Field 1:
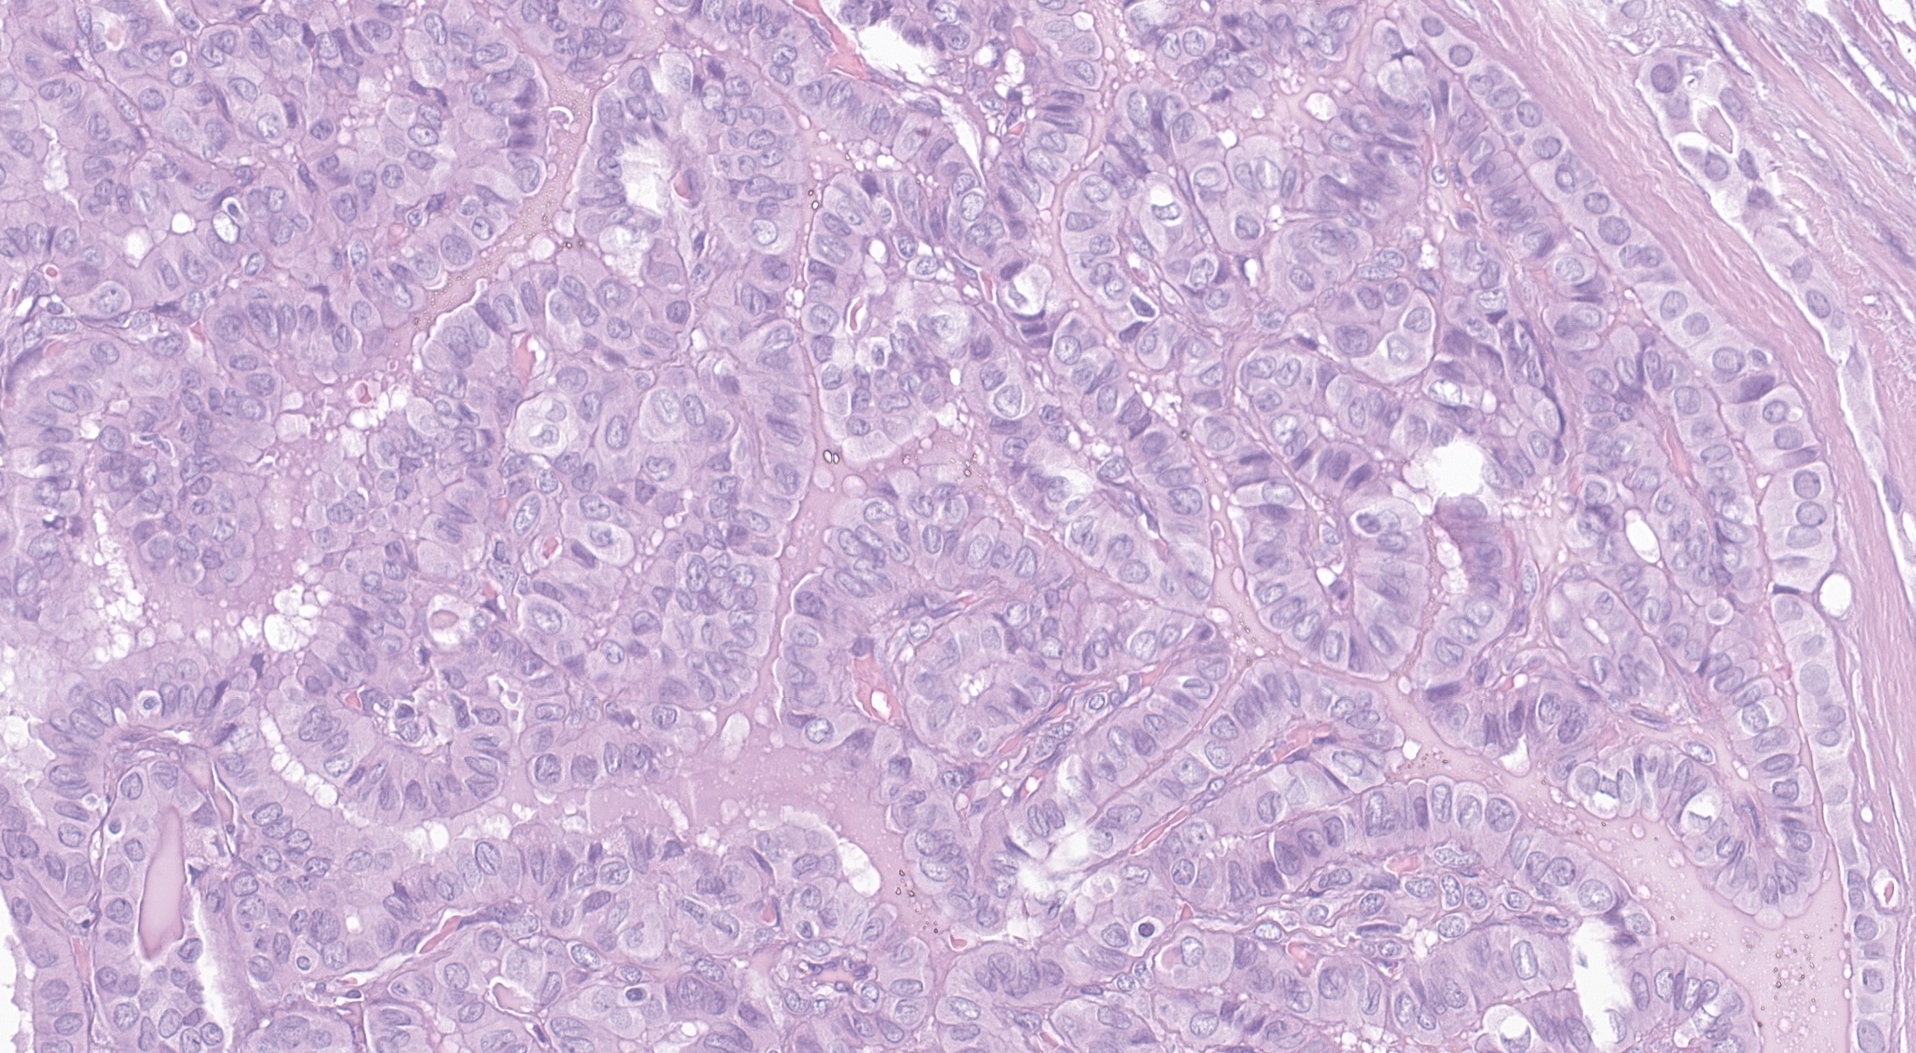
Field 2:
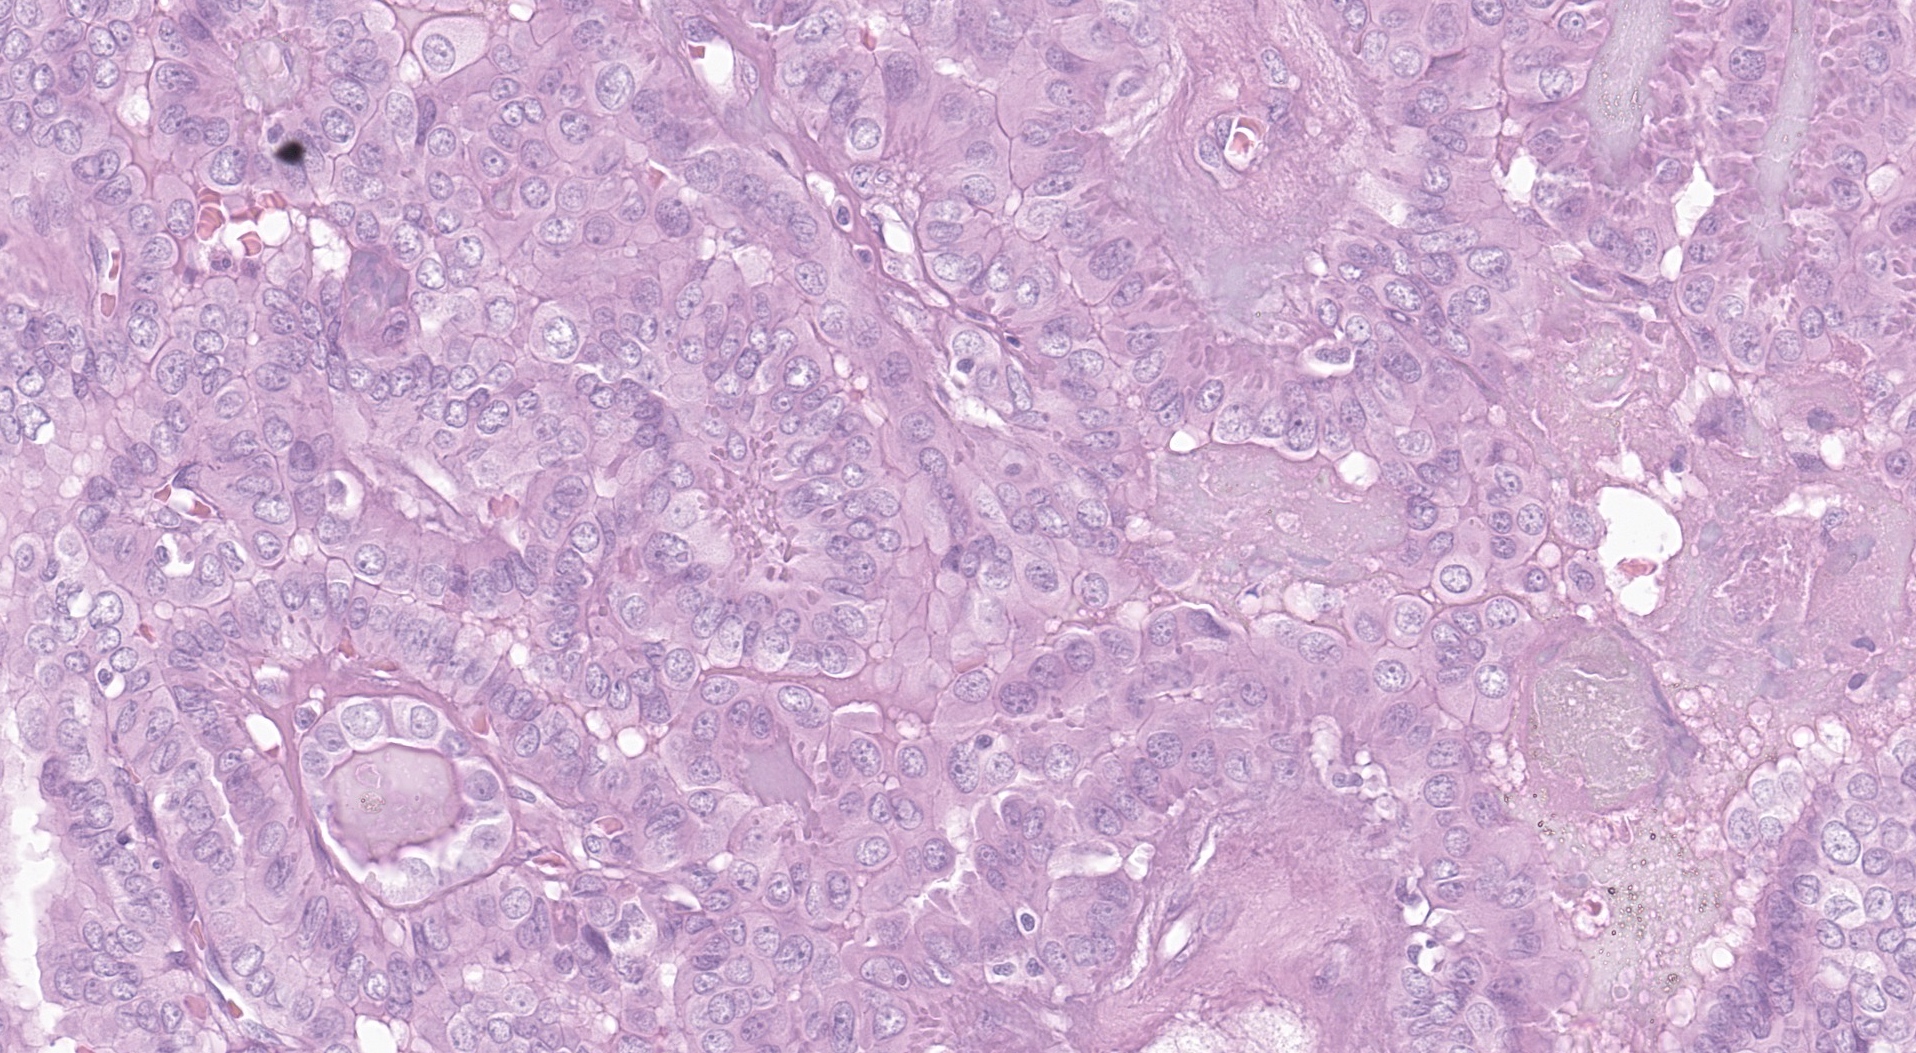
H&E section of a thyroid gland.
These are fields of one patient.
Field 1: consistent with papillary carcinoma.
Field 2: consistent with papillary carcinoma.